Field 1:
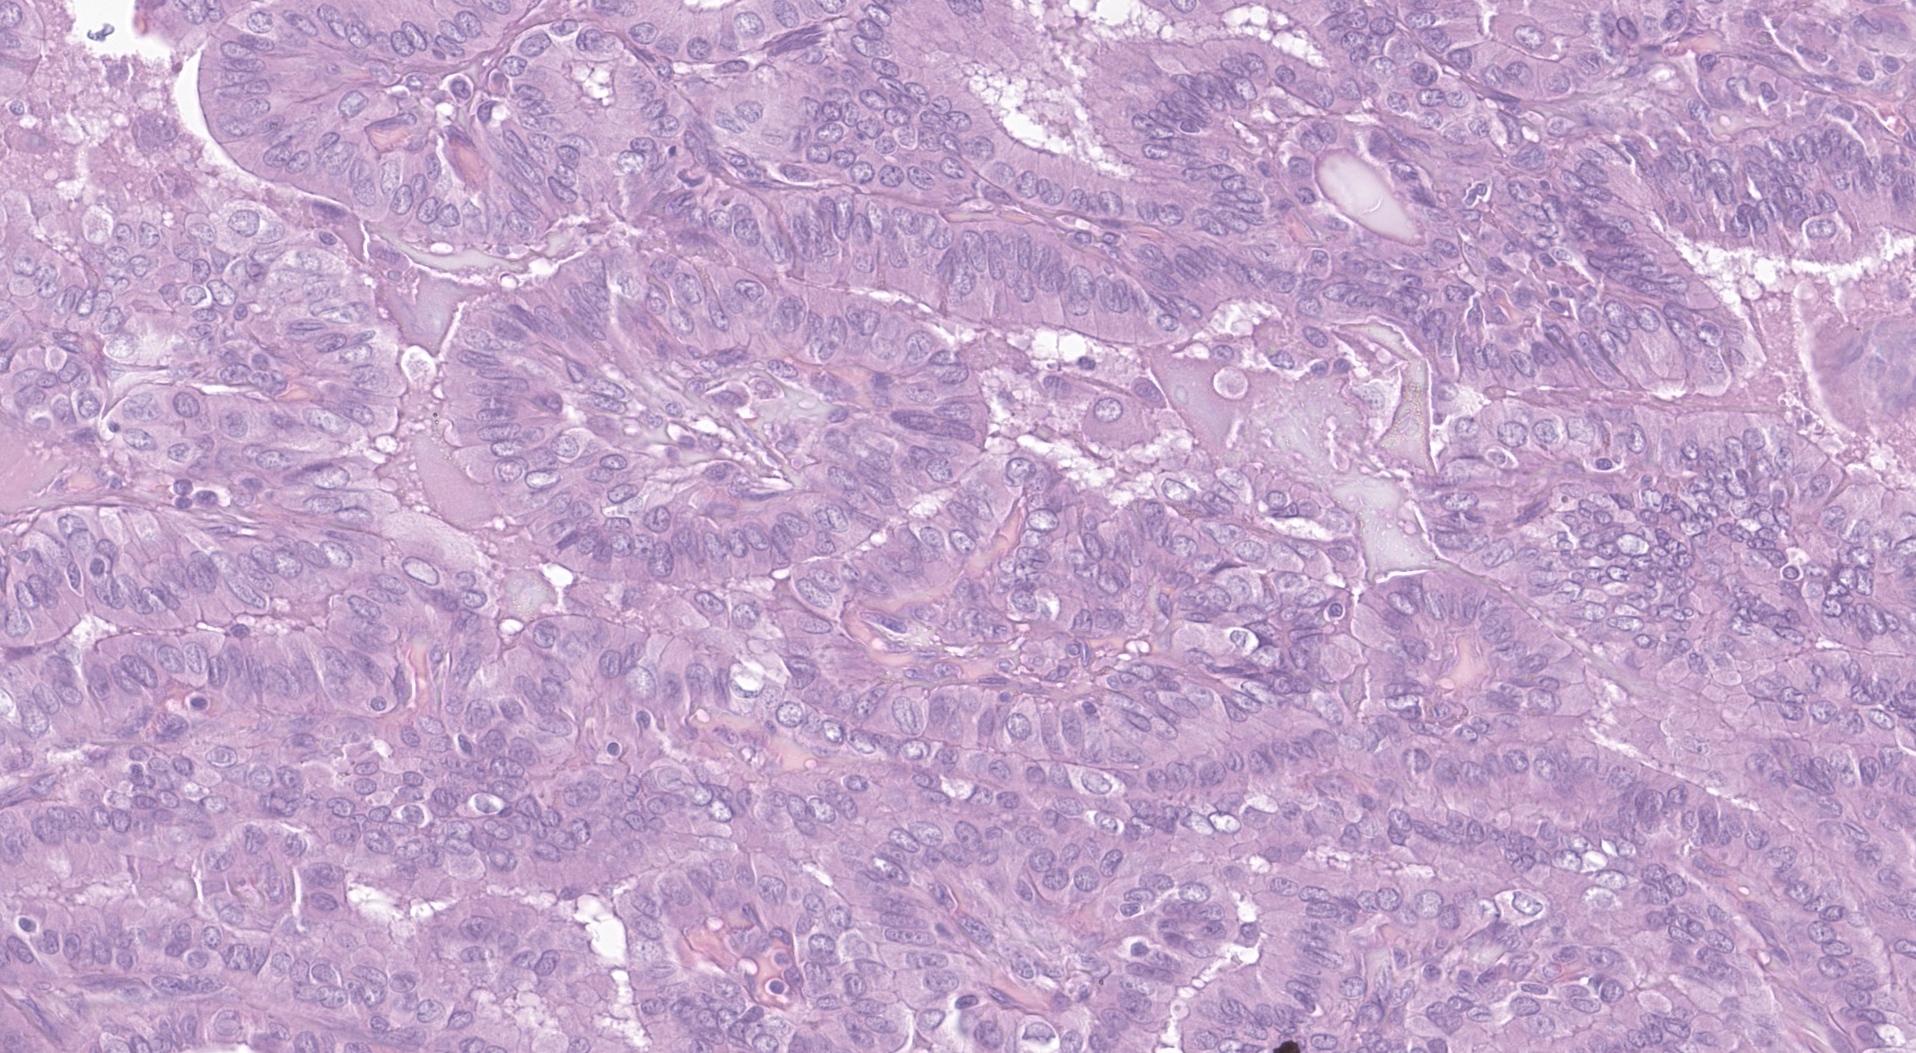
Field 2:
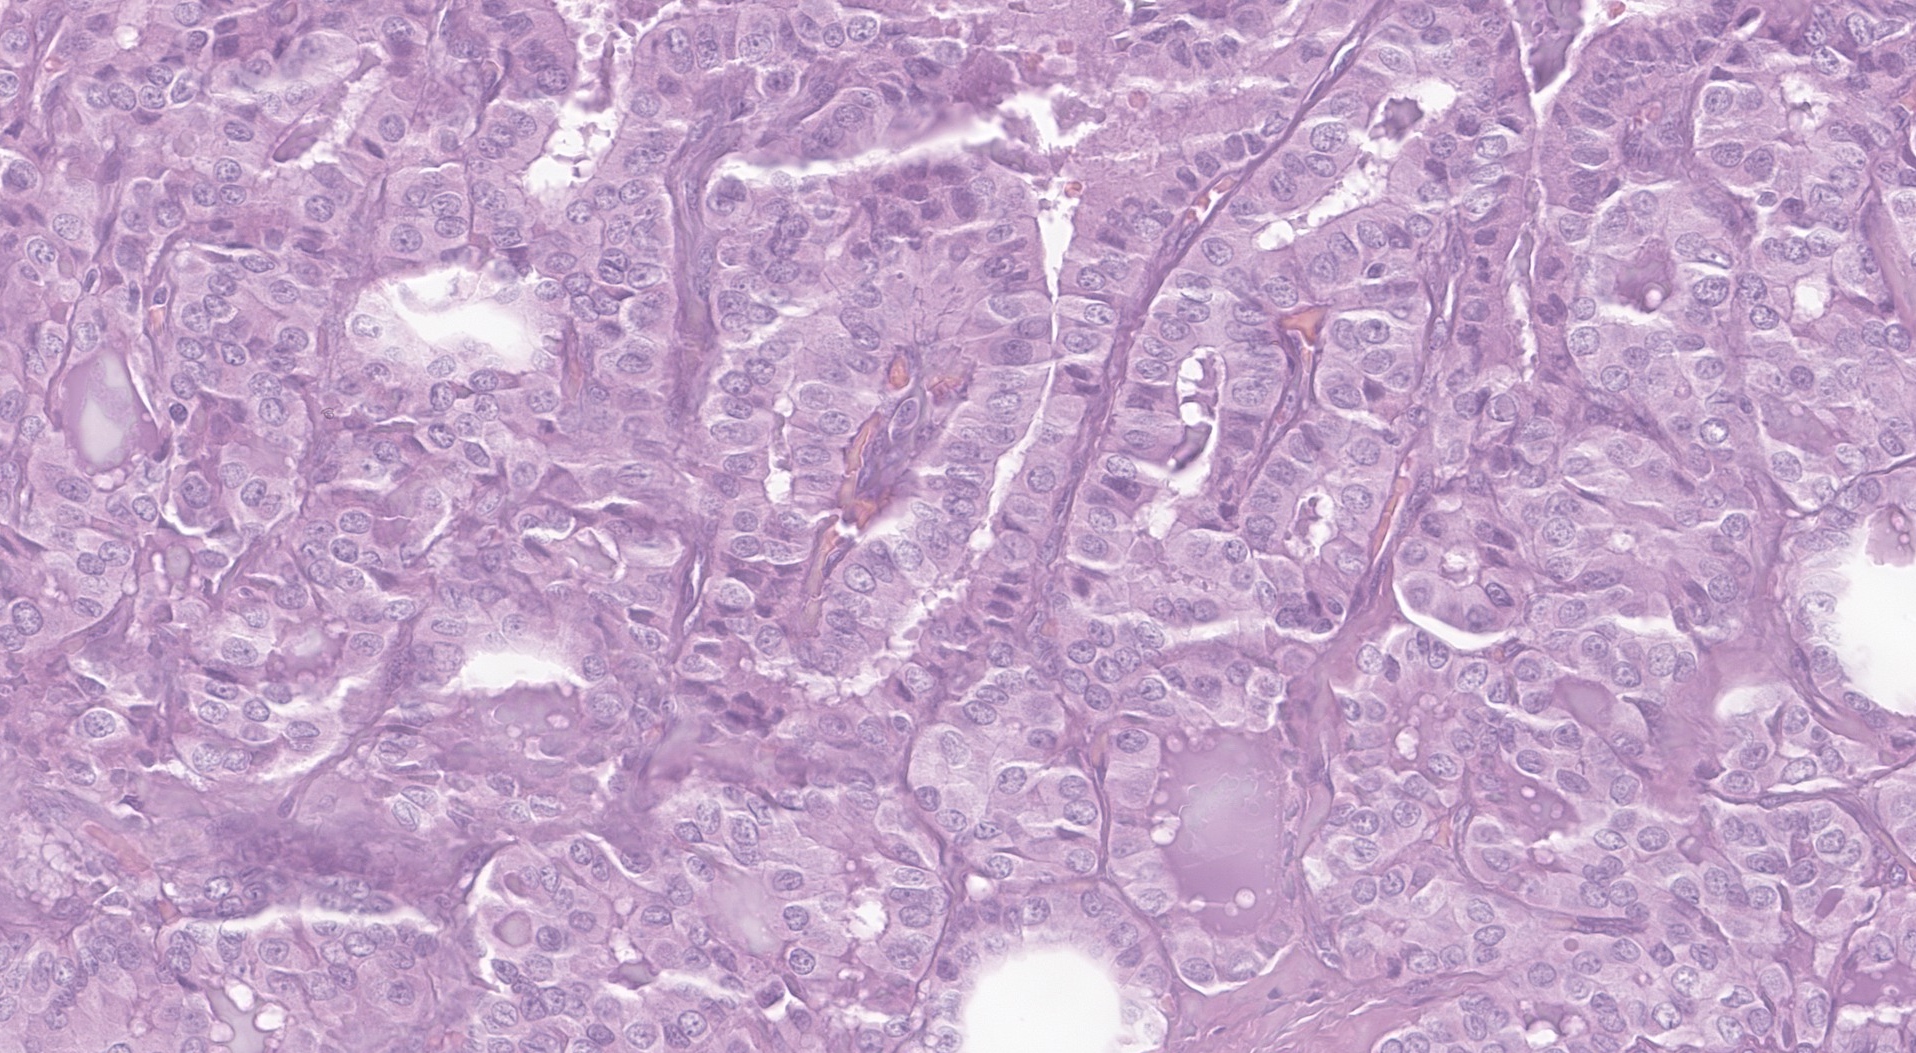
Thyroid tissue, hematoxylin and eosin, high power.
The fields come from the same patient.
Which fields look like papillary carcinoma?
Fields 1 and 2.